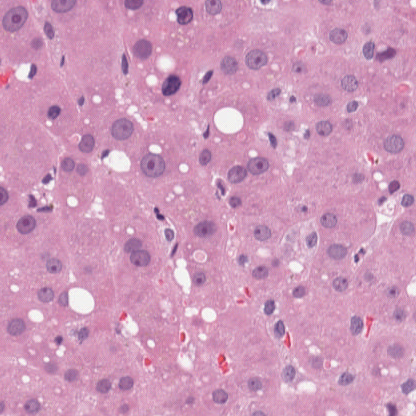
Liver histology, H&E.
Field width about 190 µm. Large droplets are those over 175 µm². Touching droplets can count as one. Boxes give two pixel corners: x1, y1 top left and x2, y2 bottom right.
Steatosis: about 2.4% of the tissue area
Pattern: only small droplets
Droplets: about 45 small droplets